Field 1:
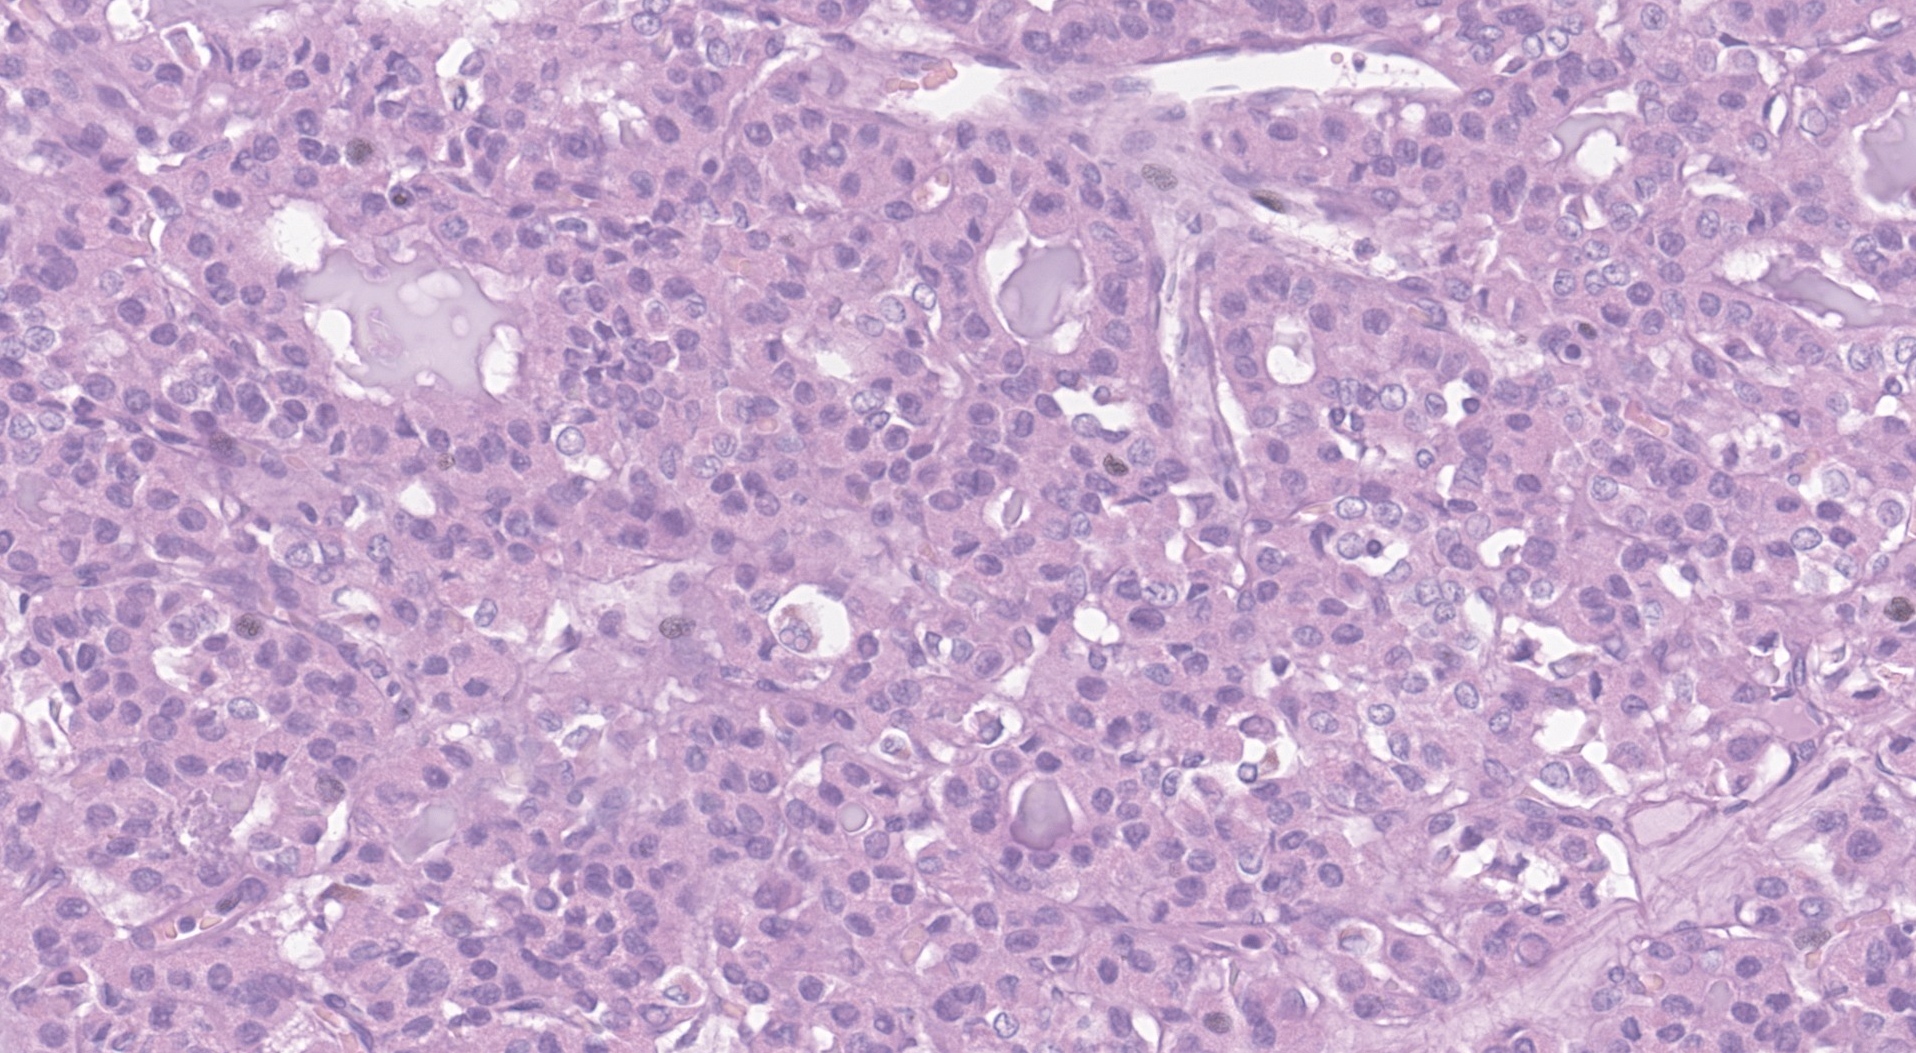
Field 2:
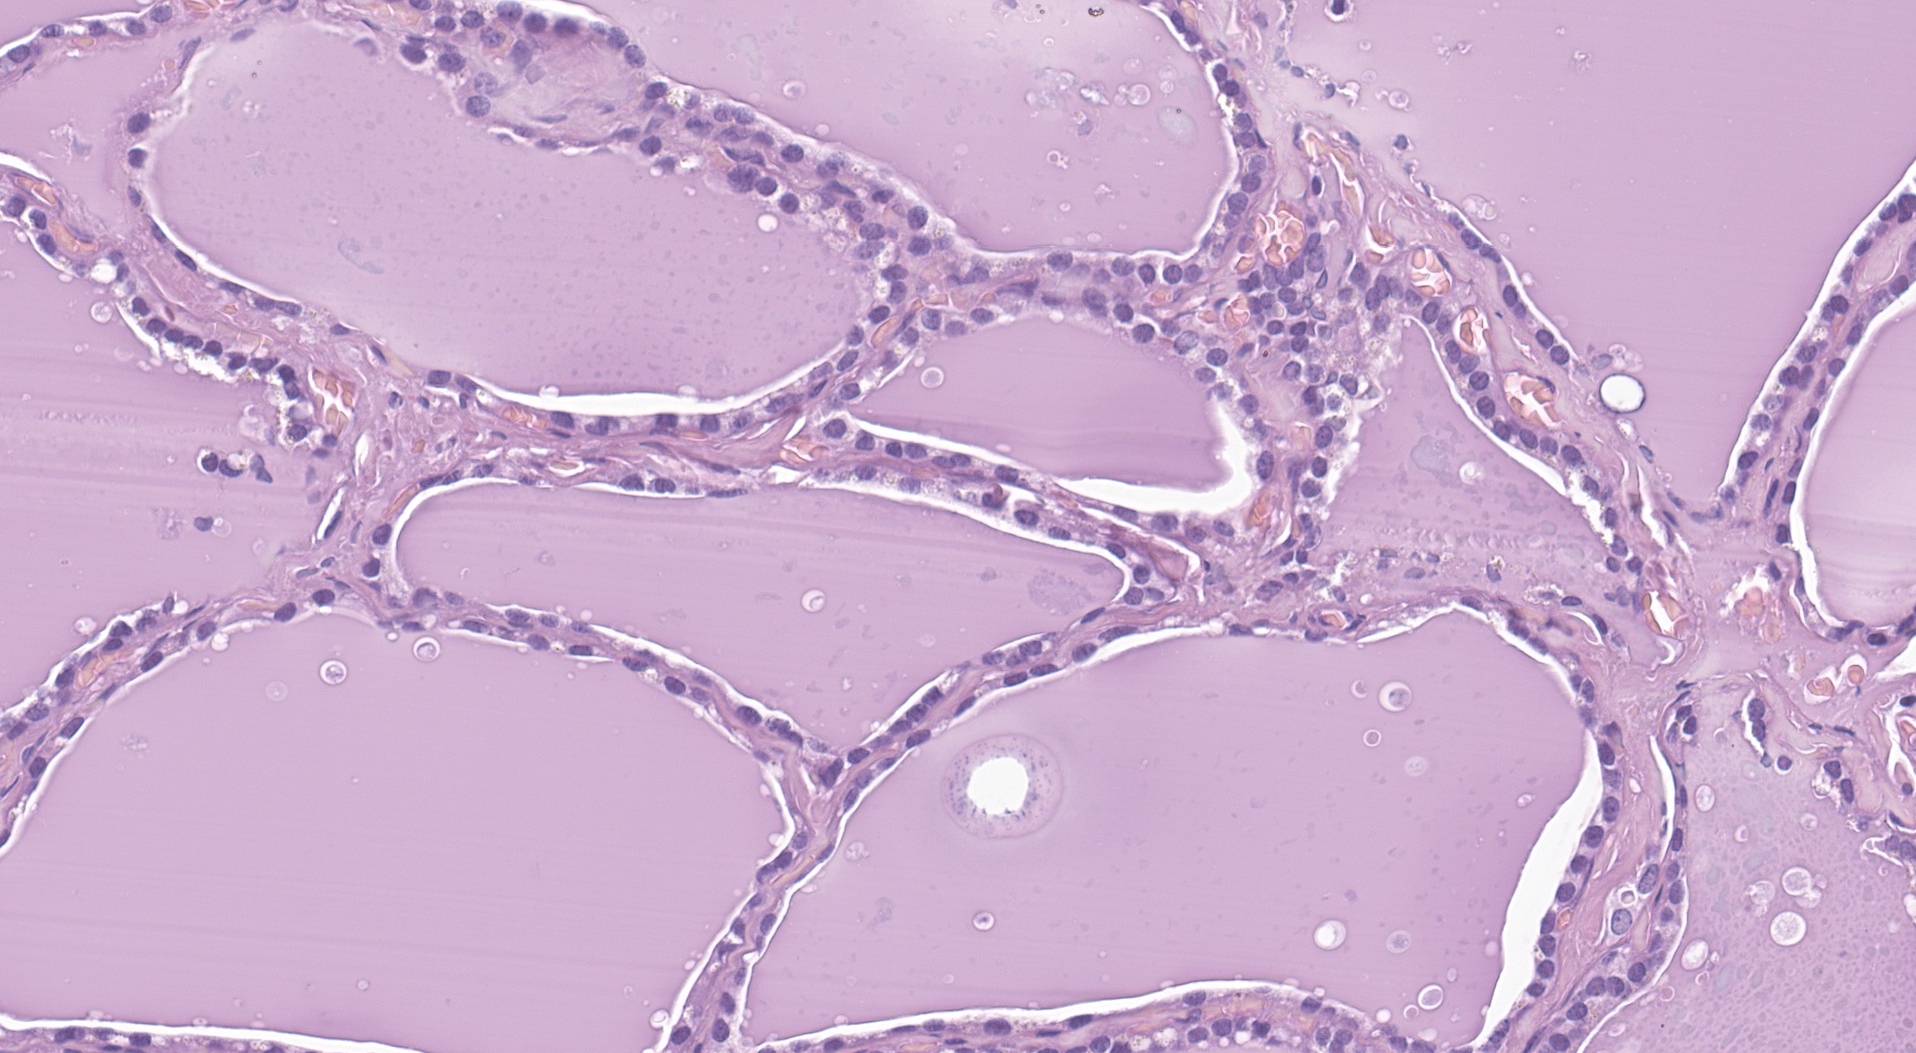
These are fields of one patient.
Histology of the thyroid, H&E, 40x.
Field 1: features of papillary thyroid carcinoma.
Field 2: no features of papillary thyroid carcinoma.